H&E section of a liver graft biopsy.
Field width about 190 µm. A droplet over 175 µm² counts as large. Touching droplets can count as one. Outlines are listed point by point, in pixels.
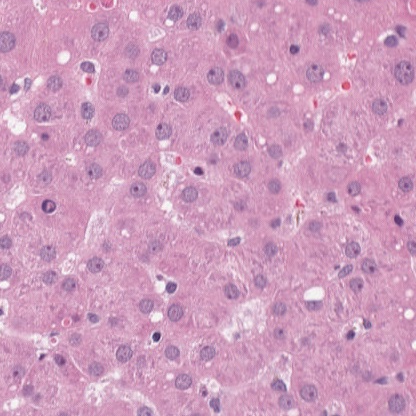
Steatosis: about 1.3% of the tissue area
Pattern: only small droplets
Droplets: about 45 small fat droplets